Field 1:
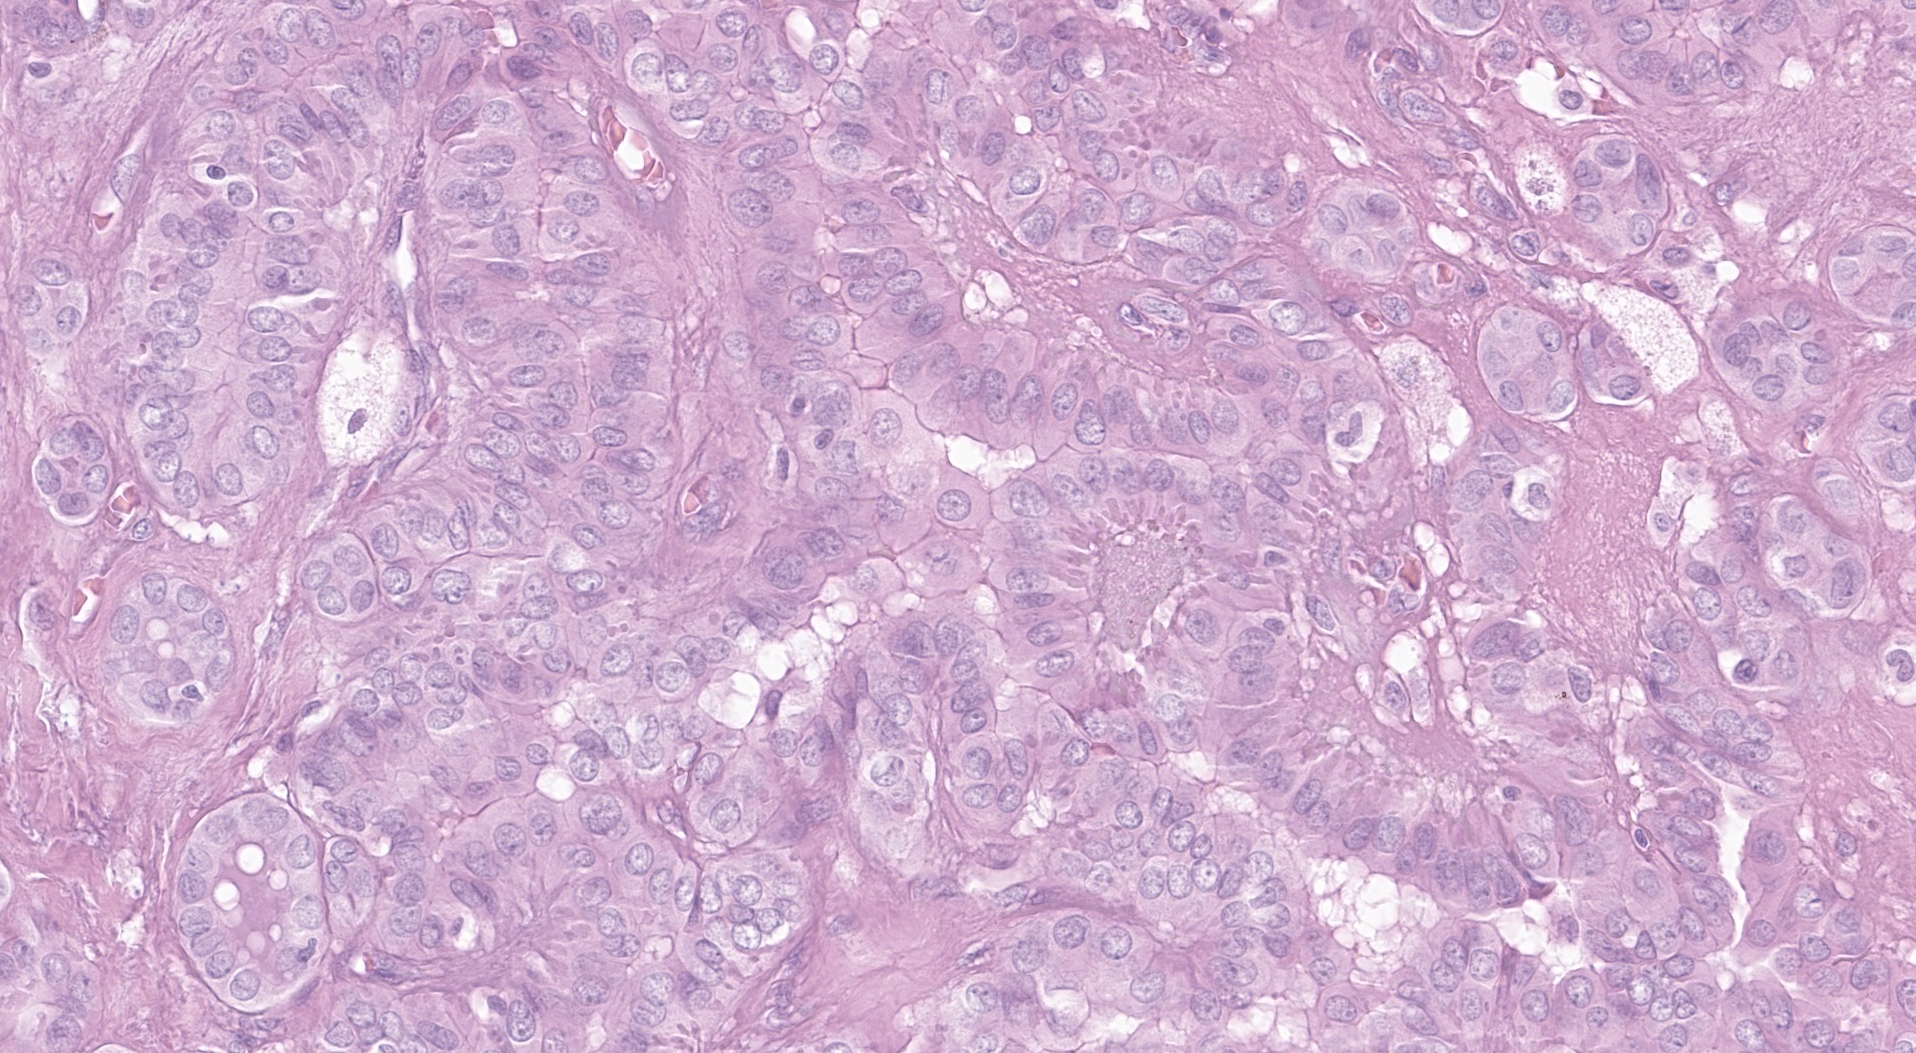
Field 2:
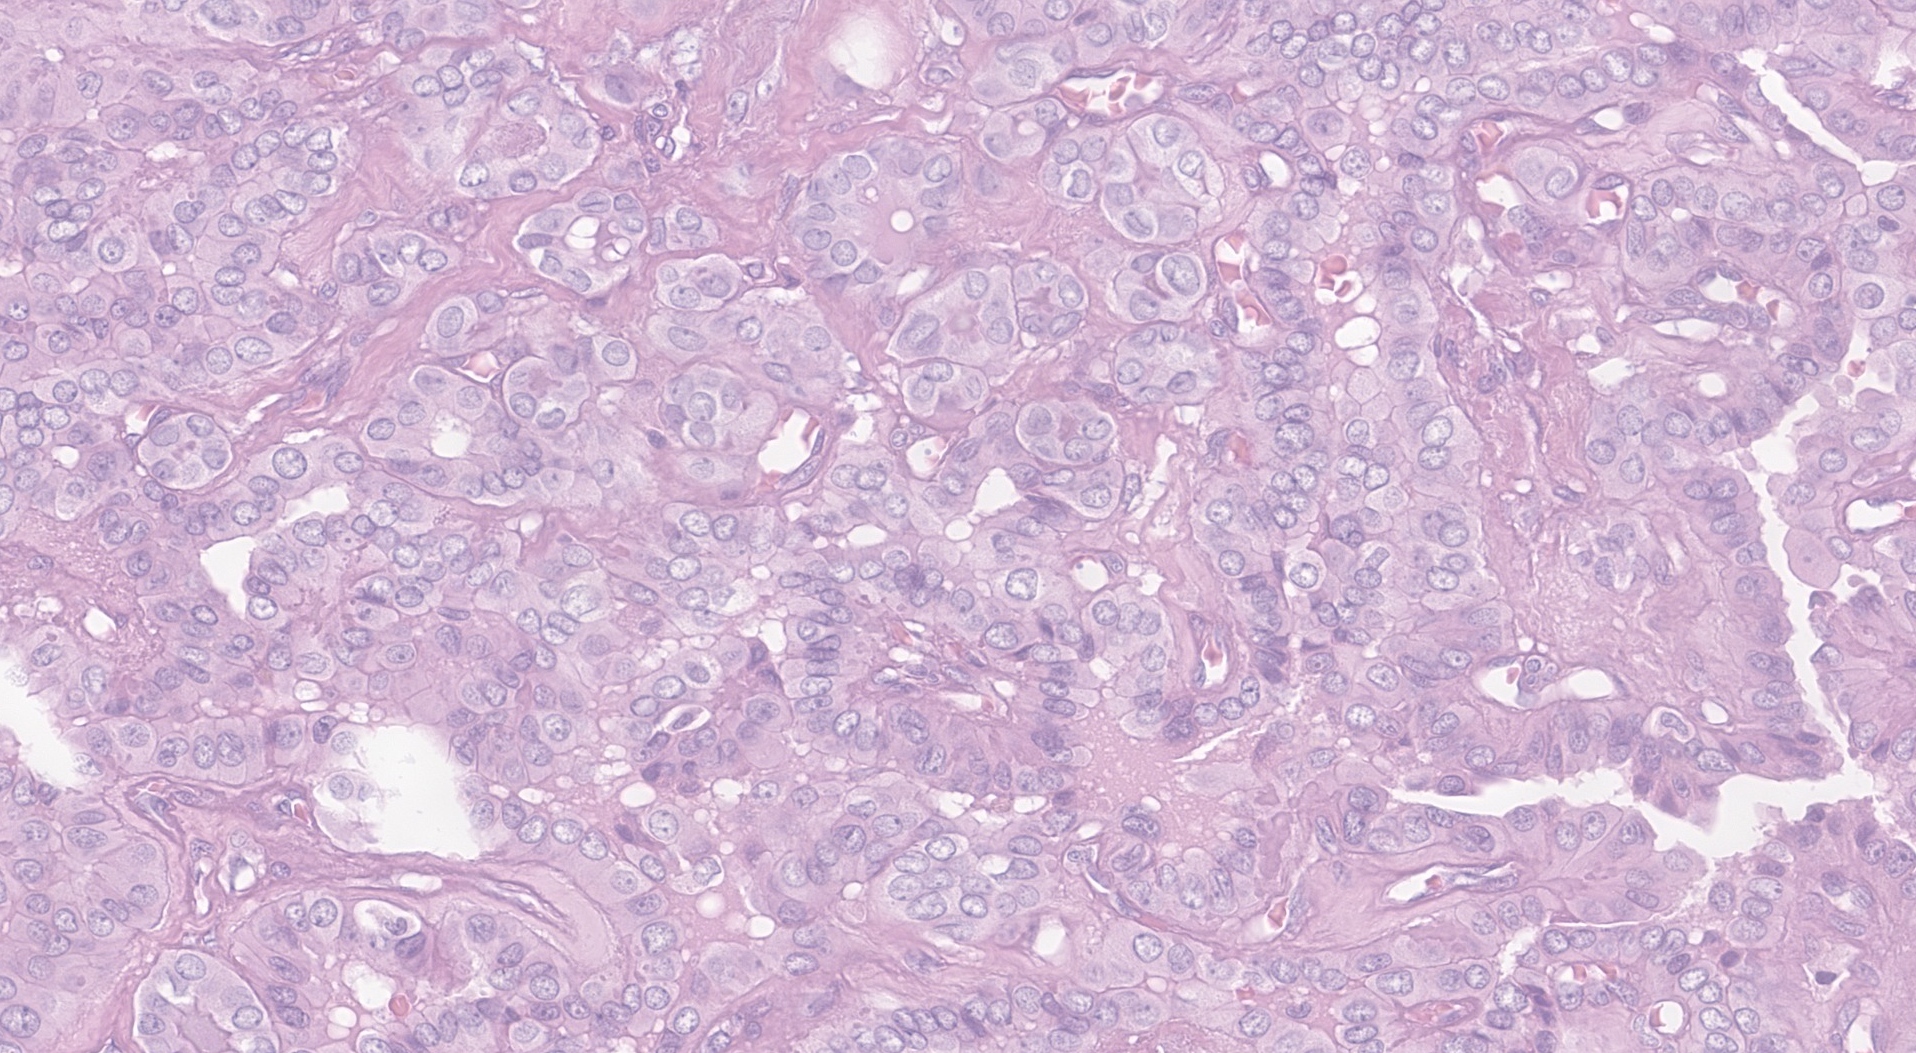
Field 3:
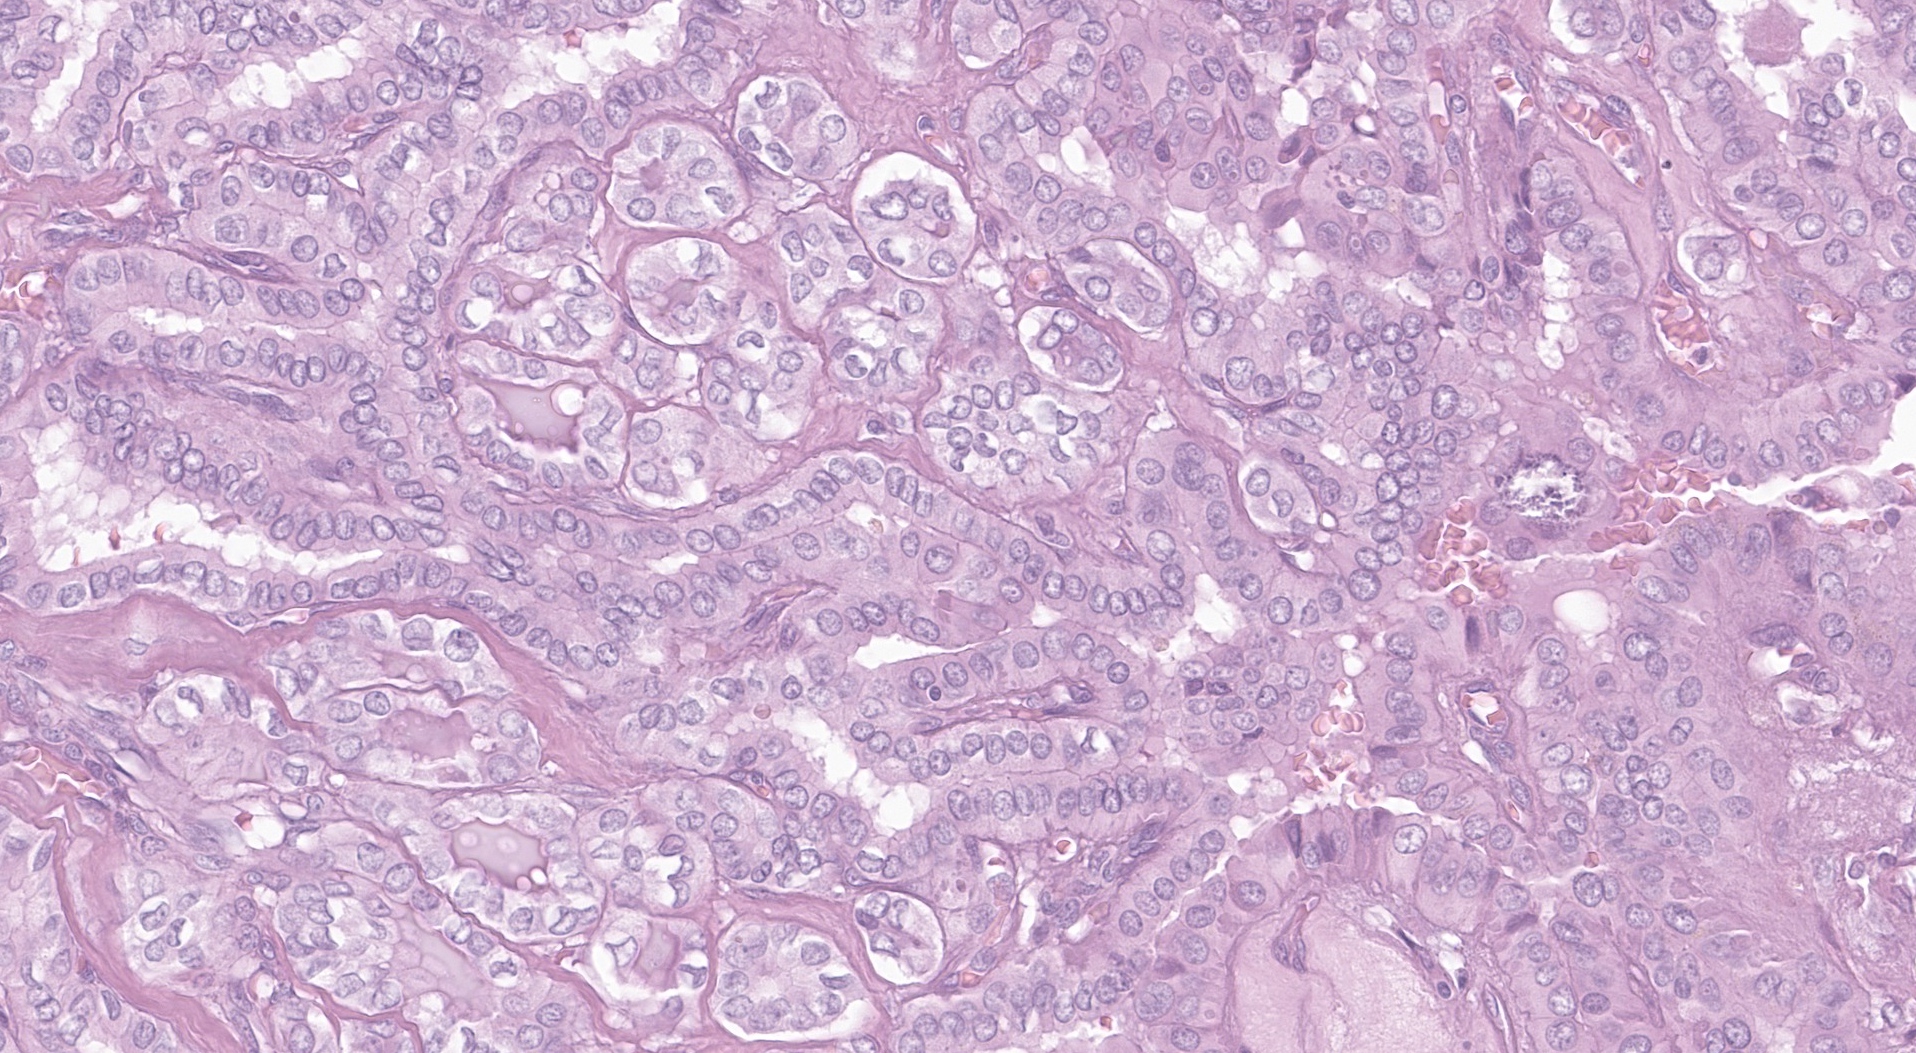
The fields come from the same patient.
Histology of the thyroid, H&E, 40x.
Impression: features of papillary thyroid carcinoma.